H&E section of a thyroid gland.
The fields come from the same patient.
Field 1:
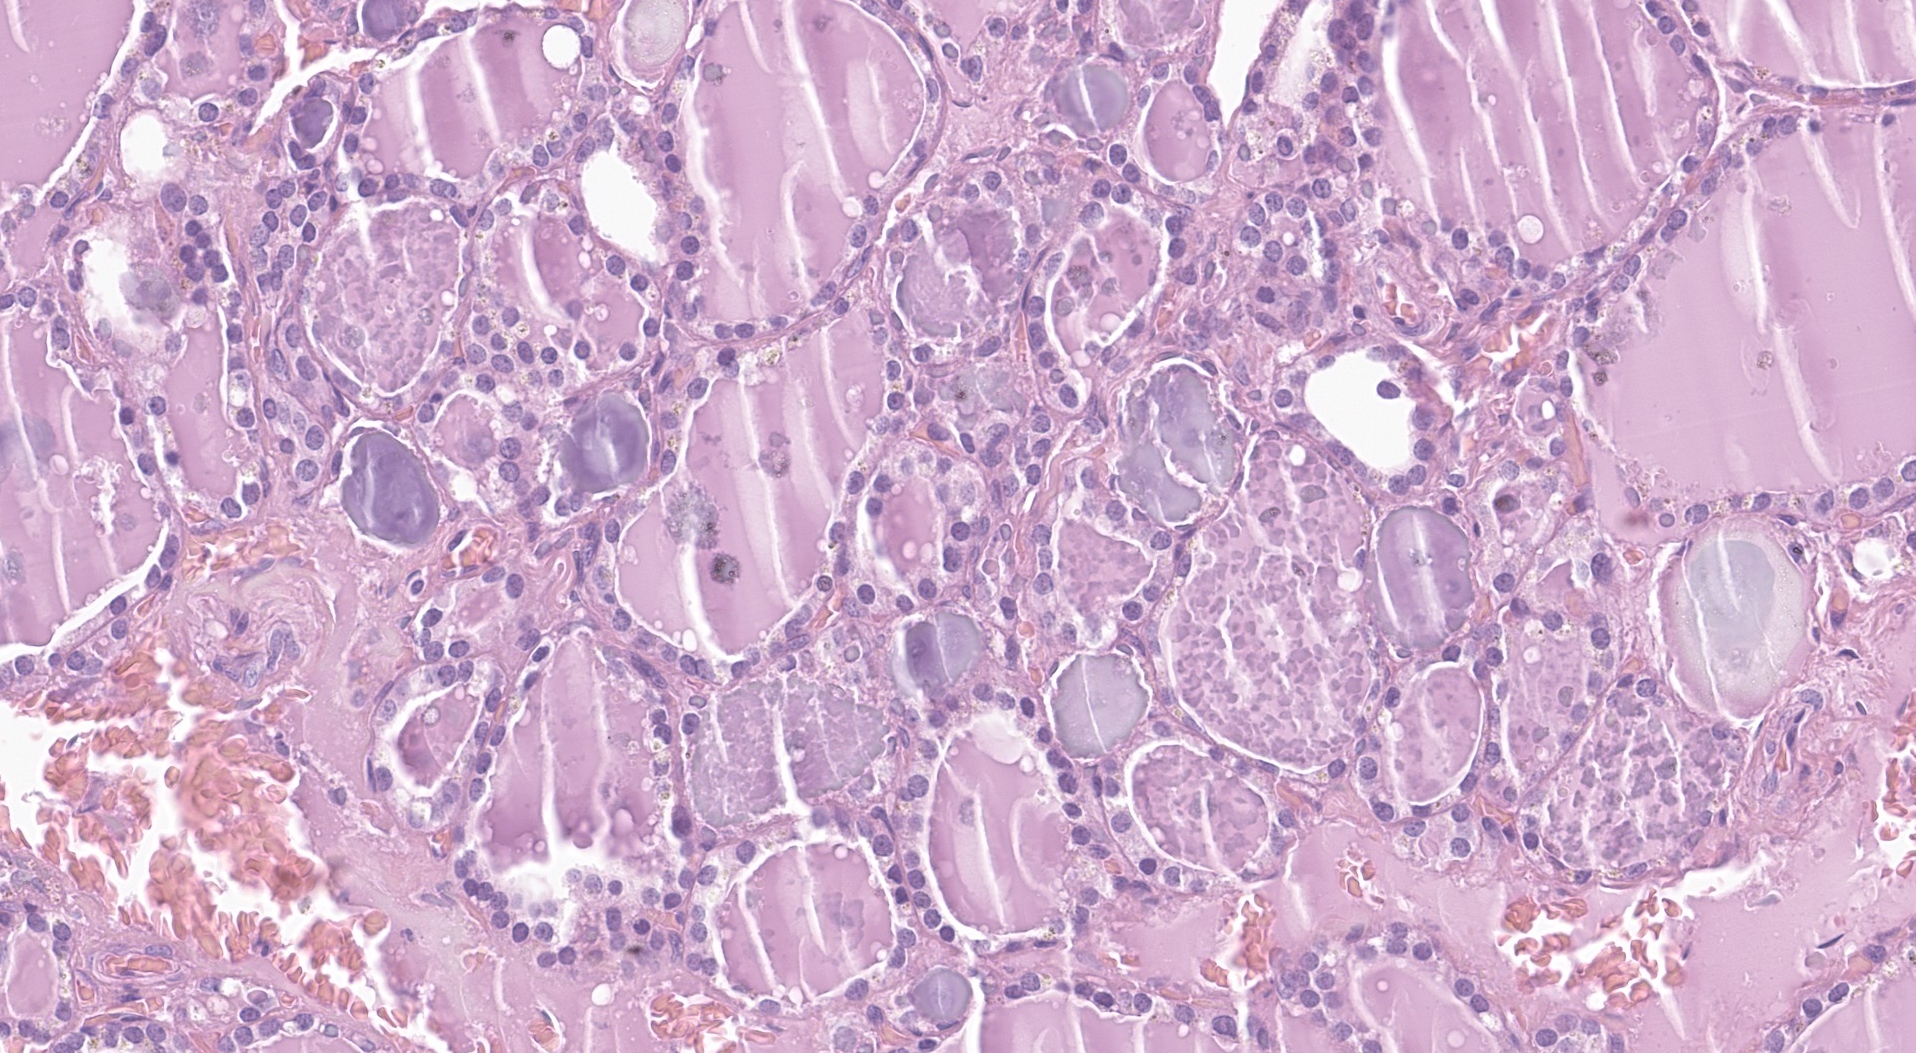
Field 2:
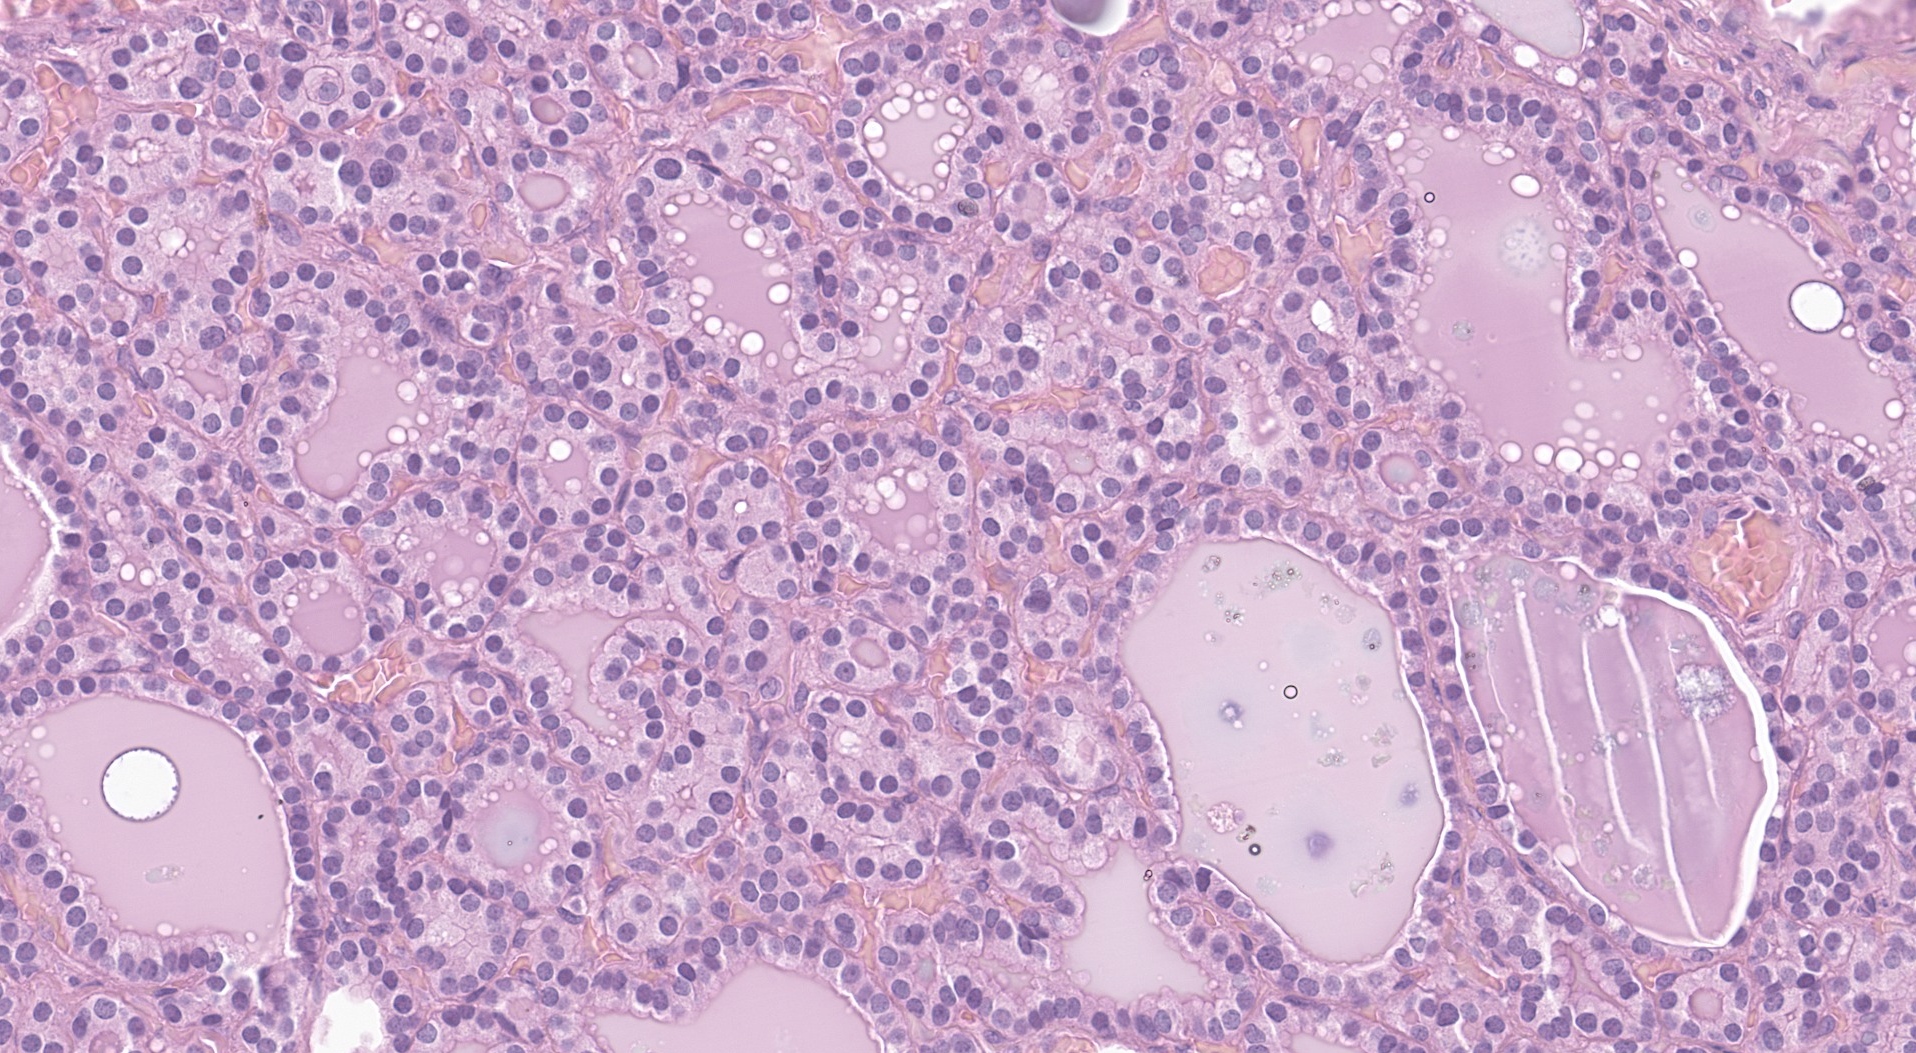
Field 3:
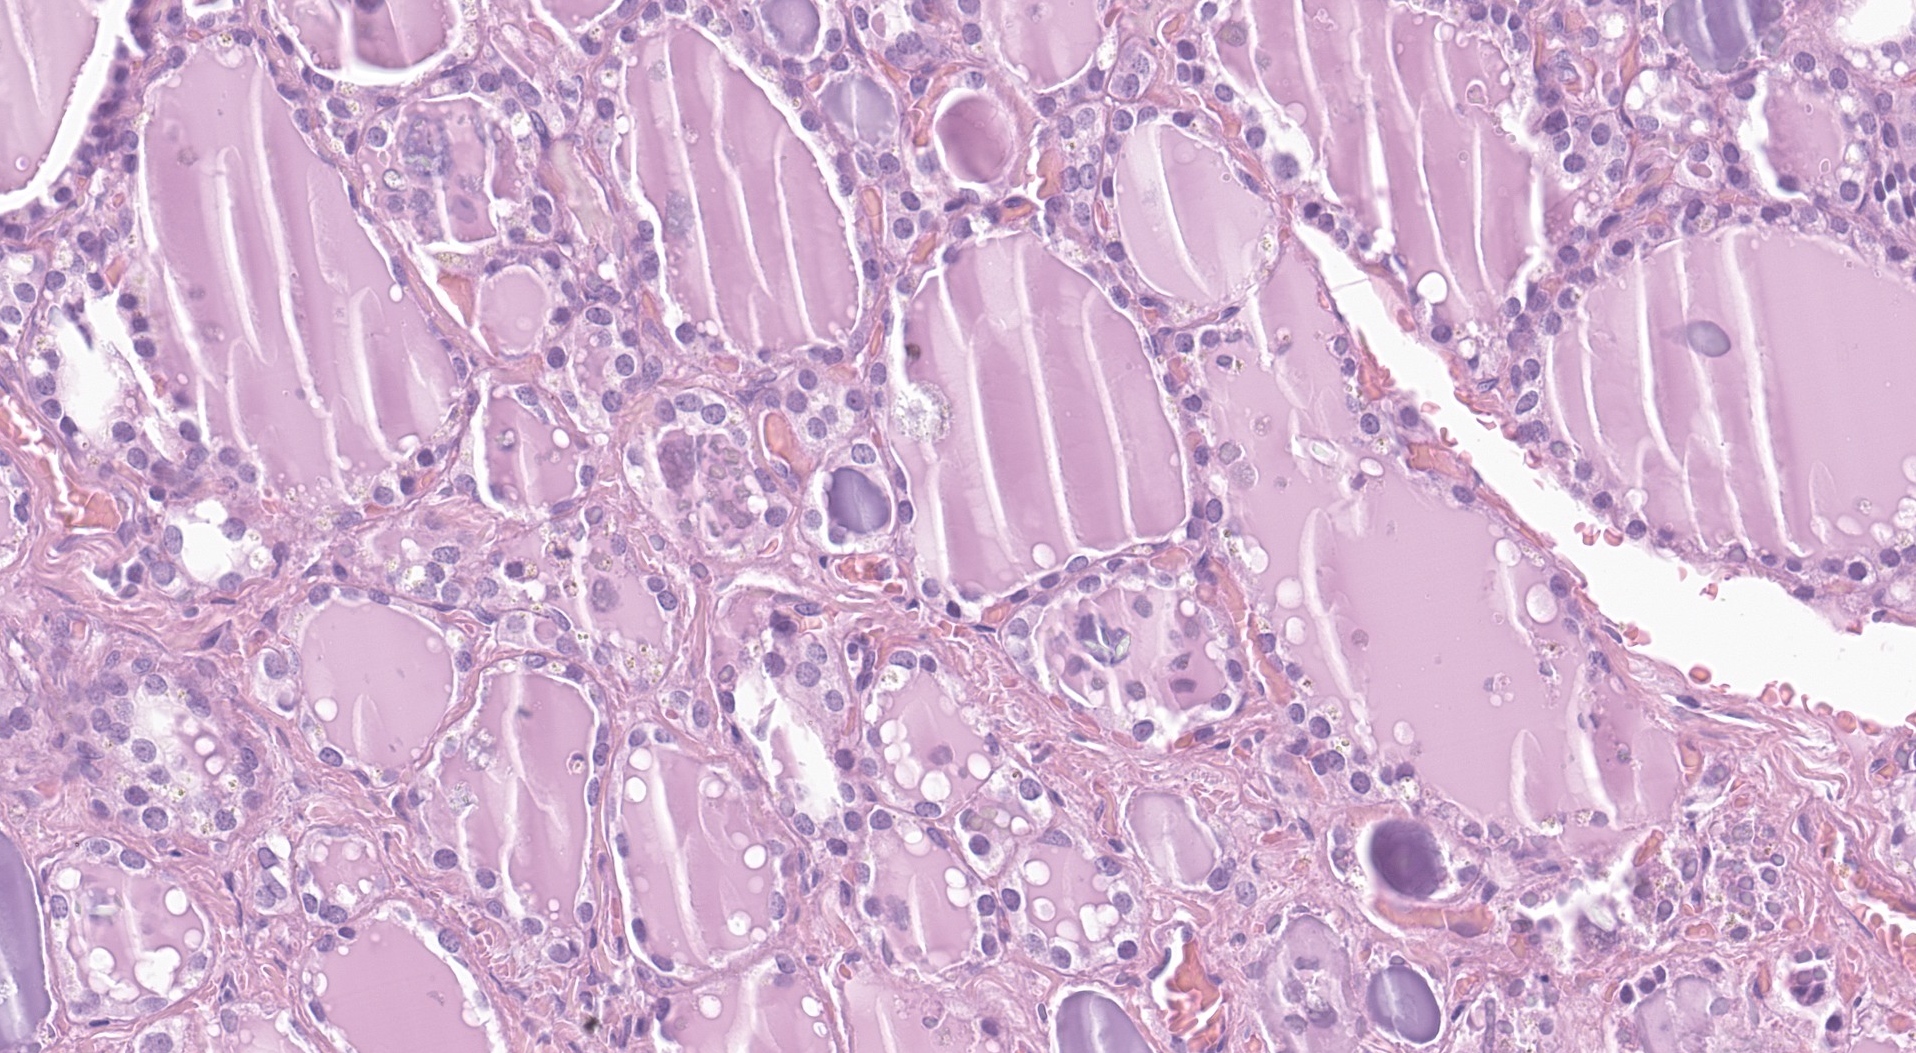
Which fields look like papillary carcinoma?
None of them.